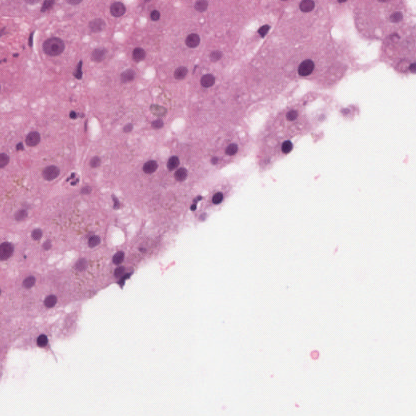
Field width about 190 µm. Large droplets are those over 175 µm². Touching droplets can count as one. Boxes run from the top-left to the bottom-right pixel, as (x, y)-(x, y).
H&E section of a liver graft biopsy.
Steatosis: under 0.5% of the tissue area
Pattern: only small droplets
Droplets: 4 small fat droplets